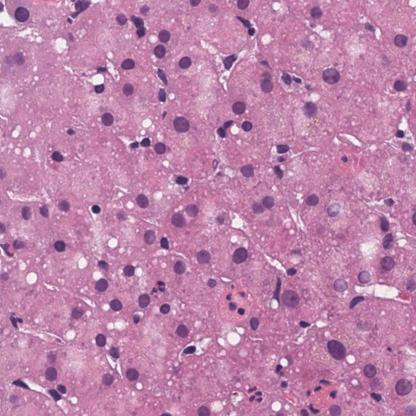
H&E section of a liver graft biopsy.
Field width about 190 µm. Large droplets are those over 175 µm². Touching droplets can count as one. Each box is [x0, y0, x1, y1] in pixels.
Fat droplets take up about 2.3% of the tissue in this field, only small droplets, about 105 in all.